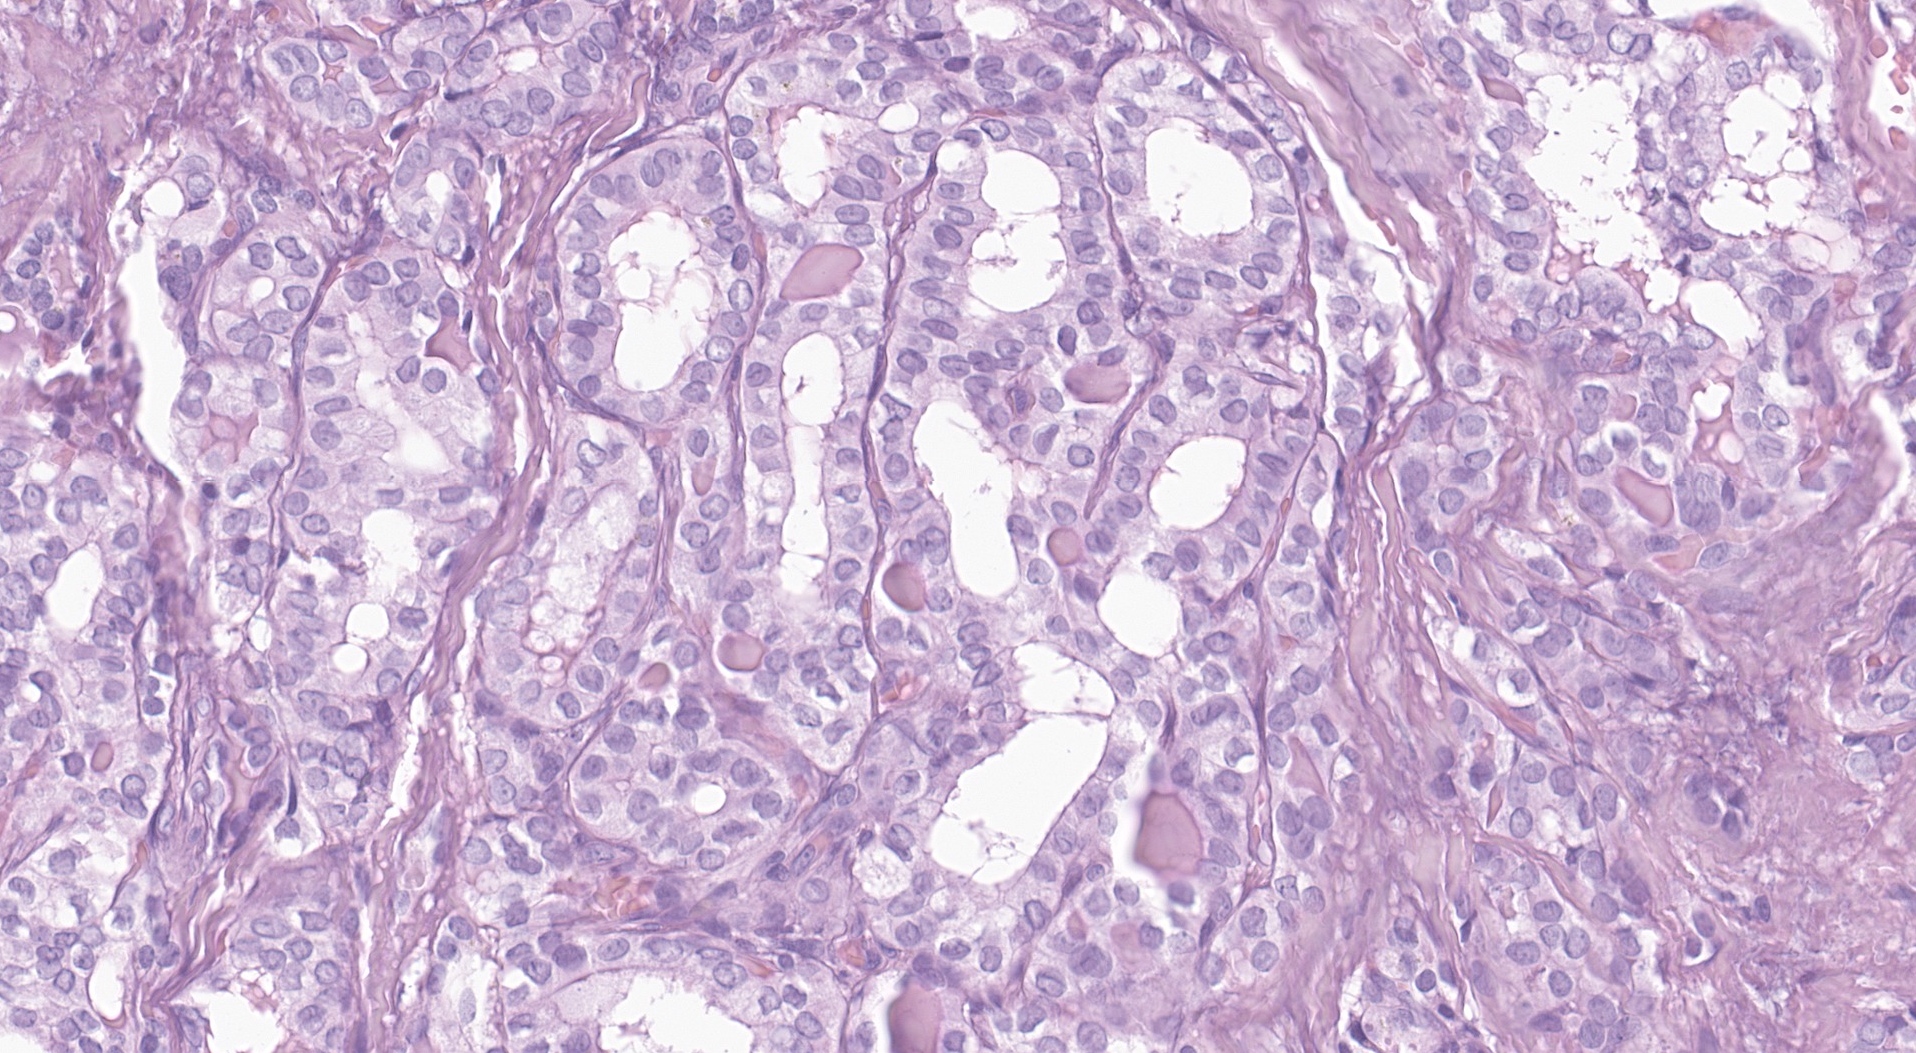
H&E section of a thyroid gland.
Findings: consistent with papillary carcinoma.